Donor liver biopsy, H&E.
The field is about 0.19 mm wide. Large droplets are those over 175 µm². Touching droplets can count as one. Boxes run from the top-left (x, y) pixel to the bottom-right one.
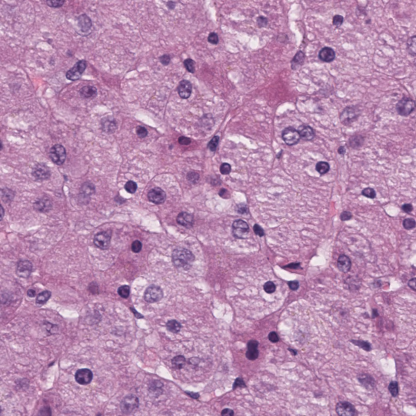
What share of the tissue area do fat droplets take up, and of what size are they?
No steatosis in this field.